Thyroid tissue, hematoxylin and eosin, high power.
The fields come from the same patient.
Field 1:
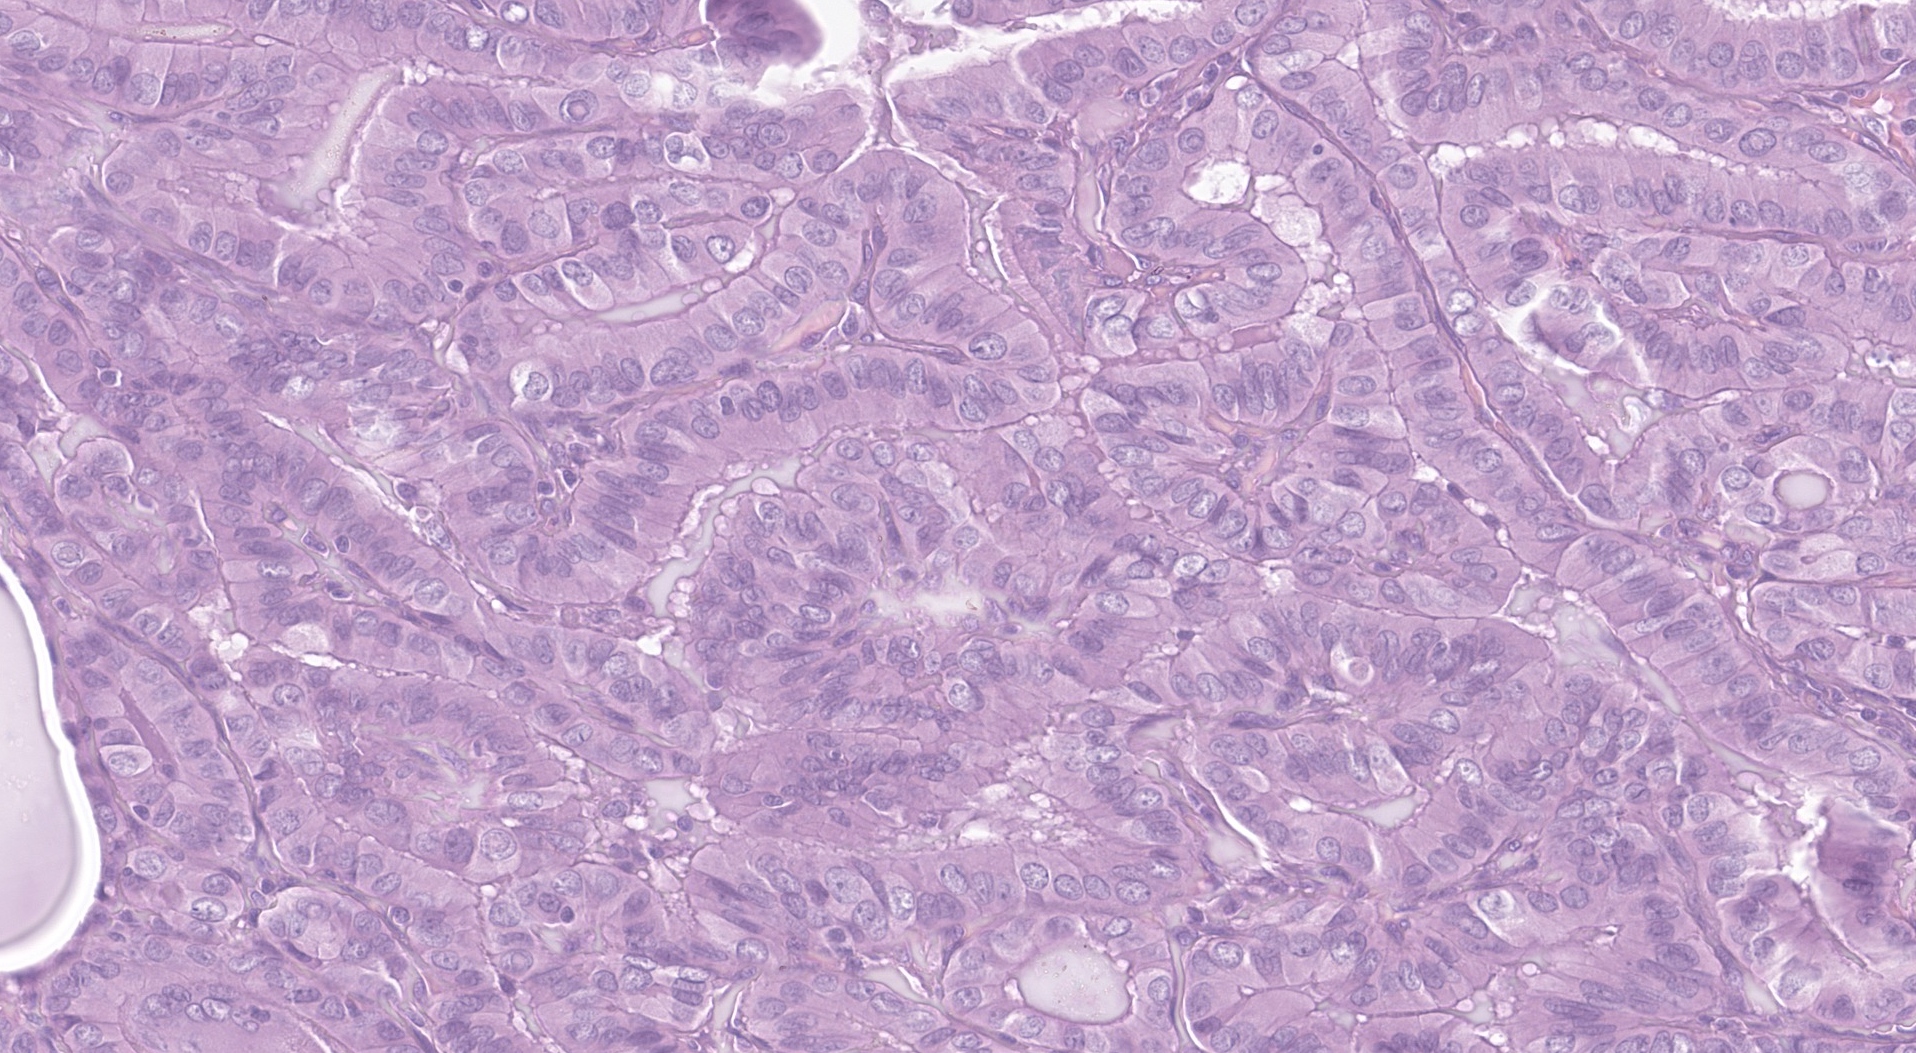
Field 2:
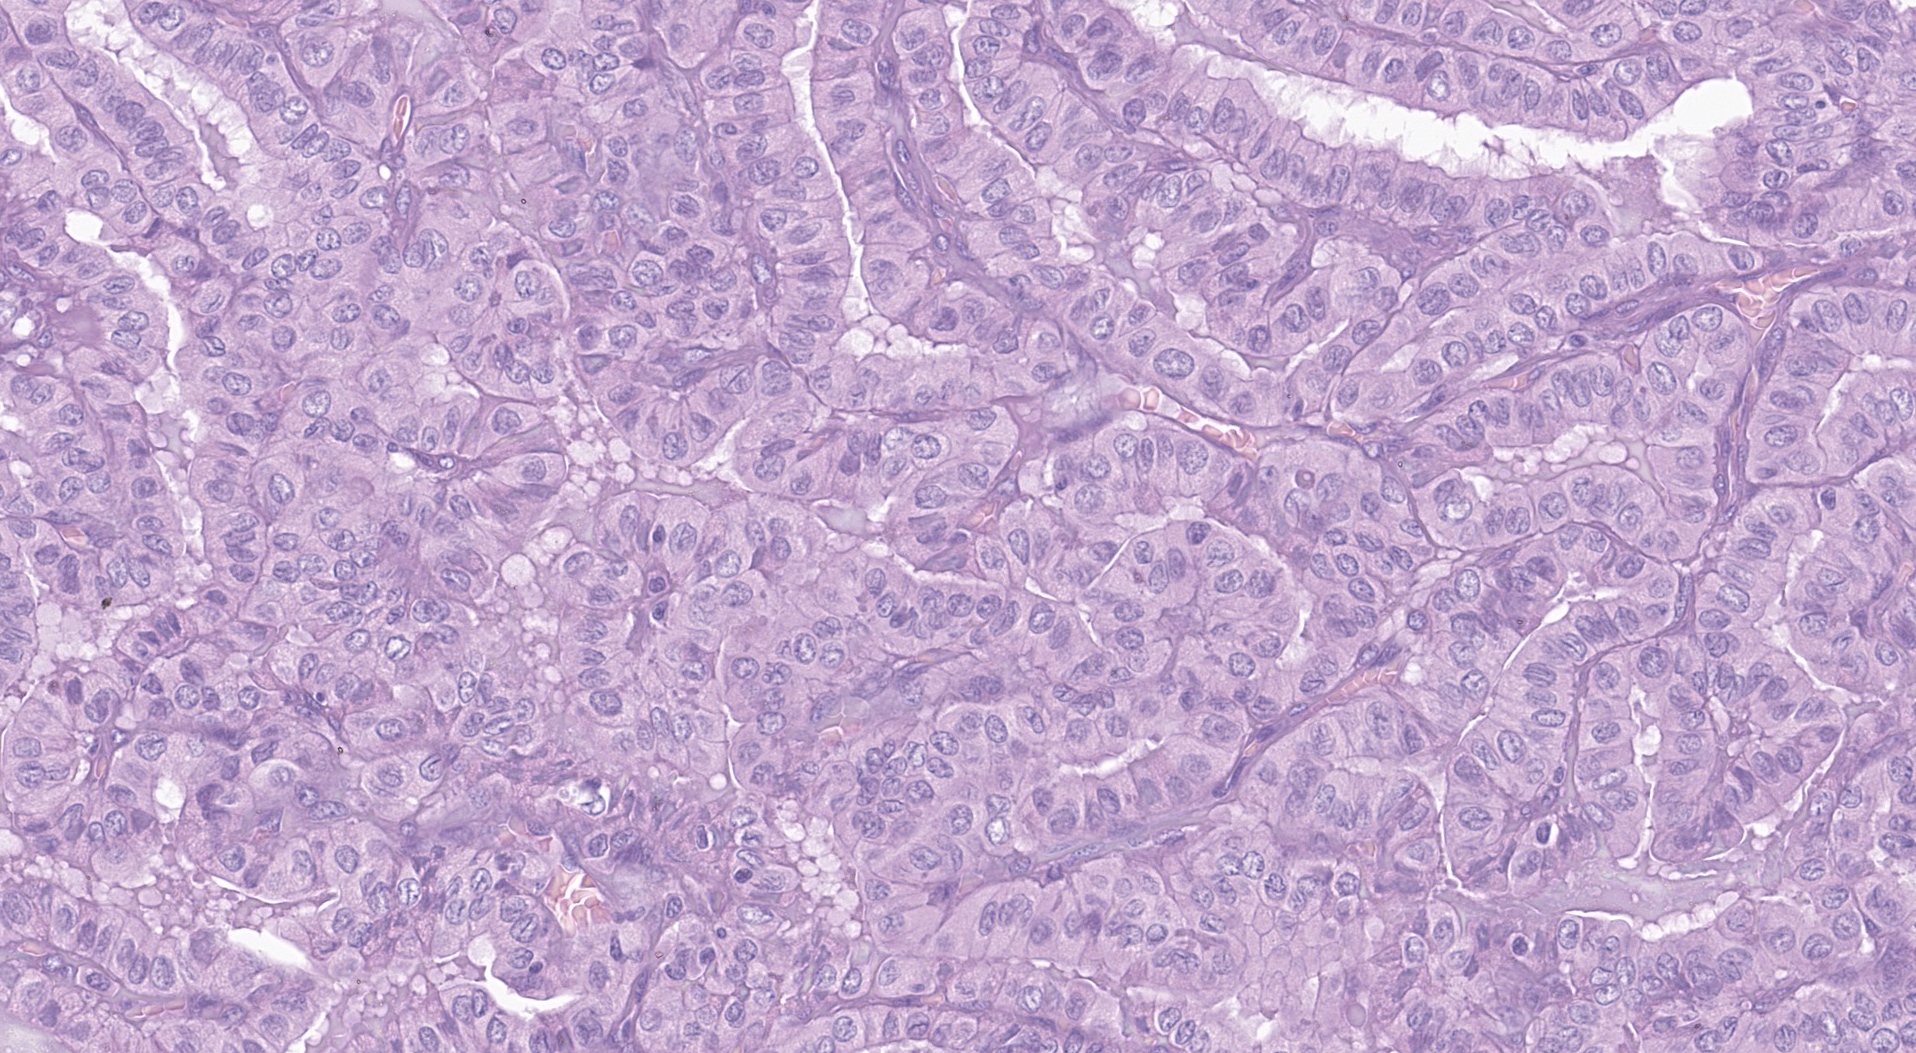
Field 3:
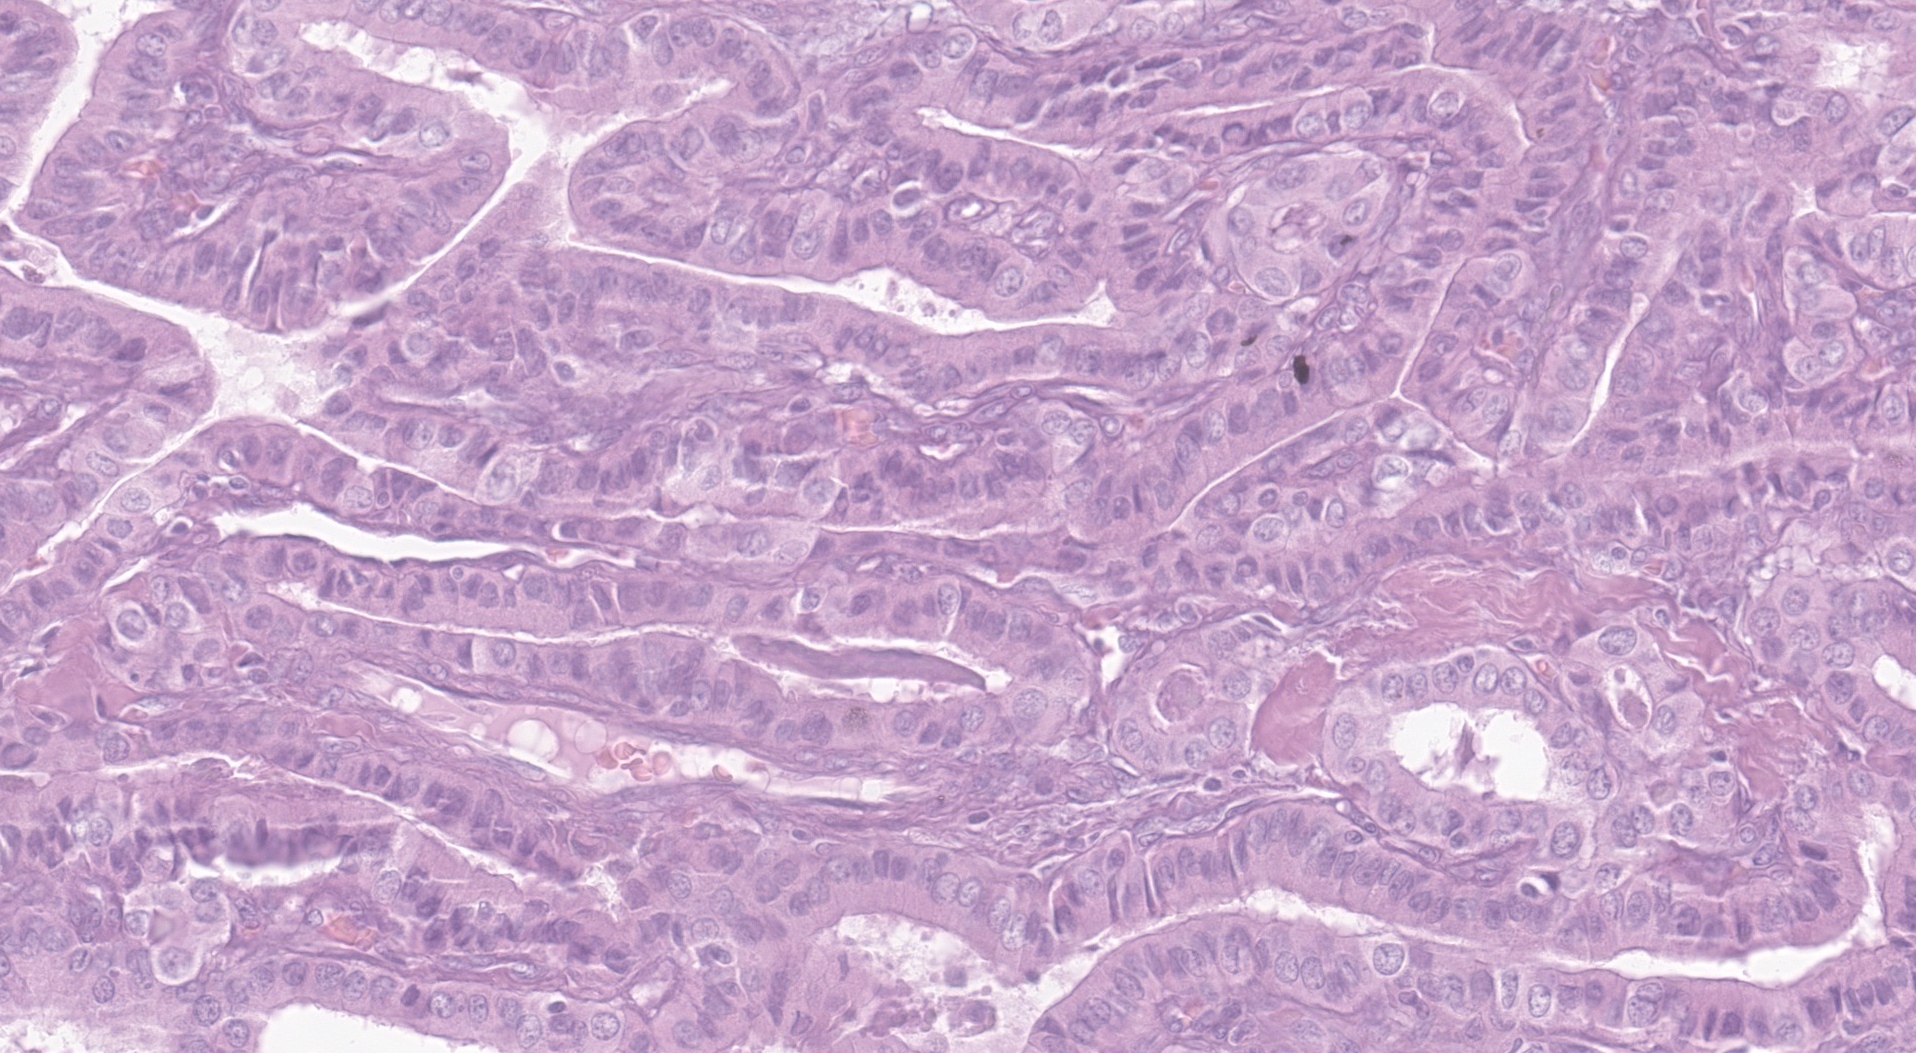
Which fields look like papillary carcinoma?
Fields 1, 2 and 3.